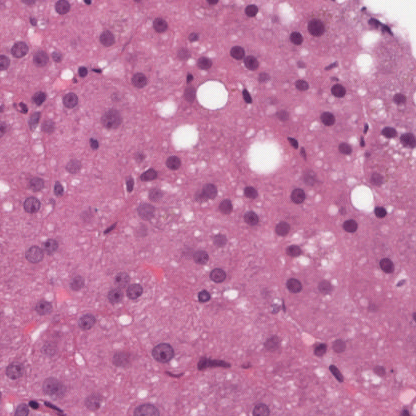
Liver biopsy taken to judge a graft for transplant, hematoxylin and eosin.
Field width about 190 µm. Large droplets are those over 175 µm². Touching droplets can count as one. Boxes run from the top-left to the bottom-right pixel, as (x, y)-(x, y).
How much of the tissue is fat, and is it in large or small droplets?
About 2.1%.
Mostly small droplets by area: 1 large fat droplet (about 0.5% of the tissue) and about 15 small fat droplets.
The large fat droplet:
(249, 138)-(280, 174)